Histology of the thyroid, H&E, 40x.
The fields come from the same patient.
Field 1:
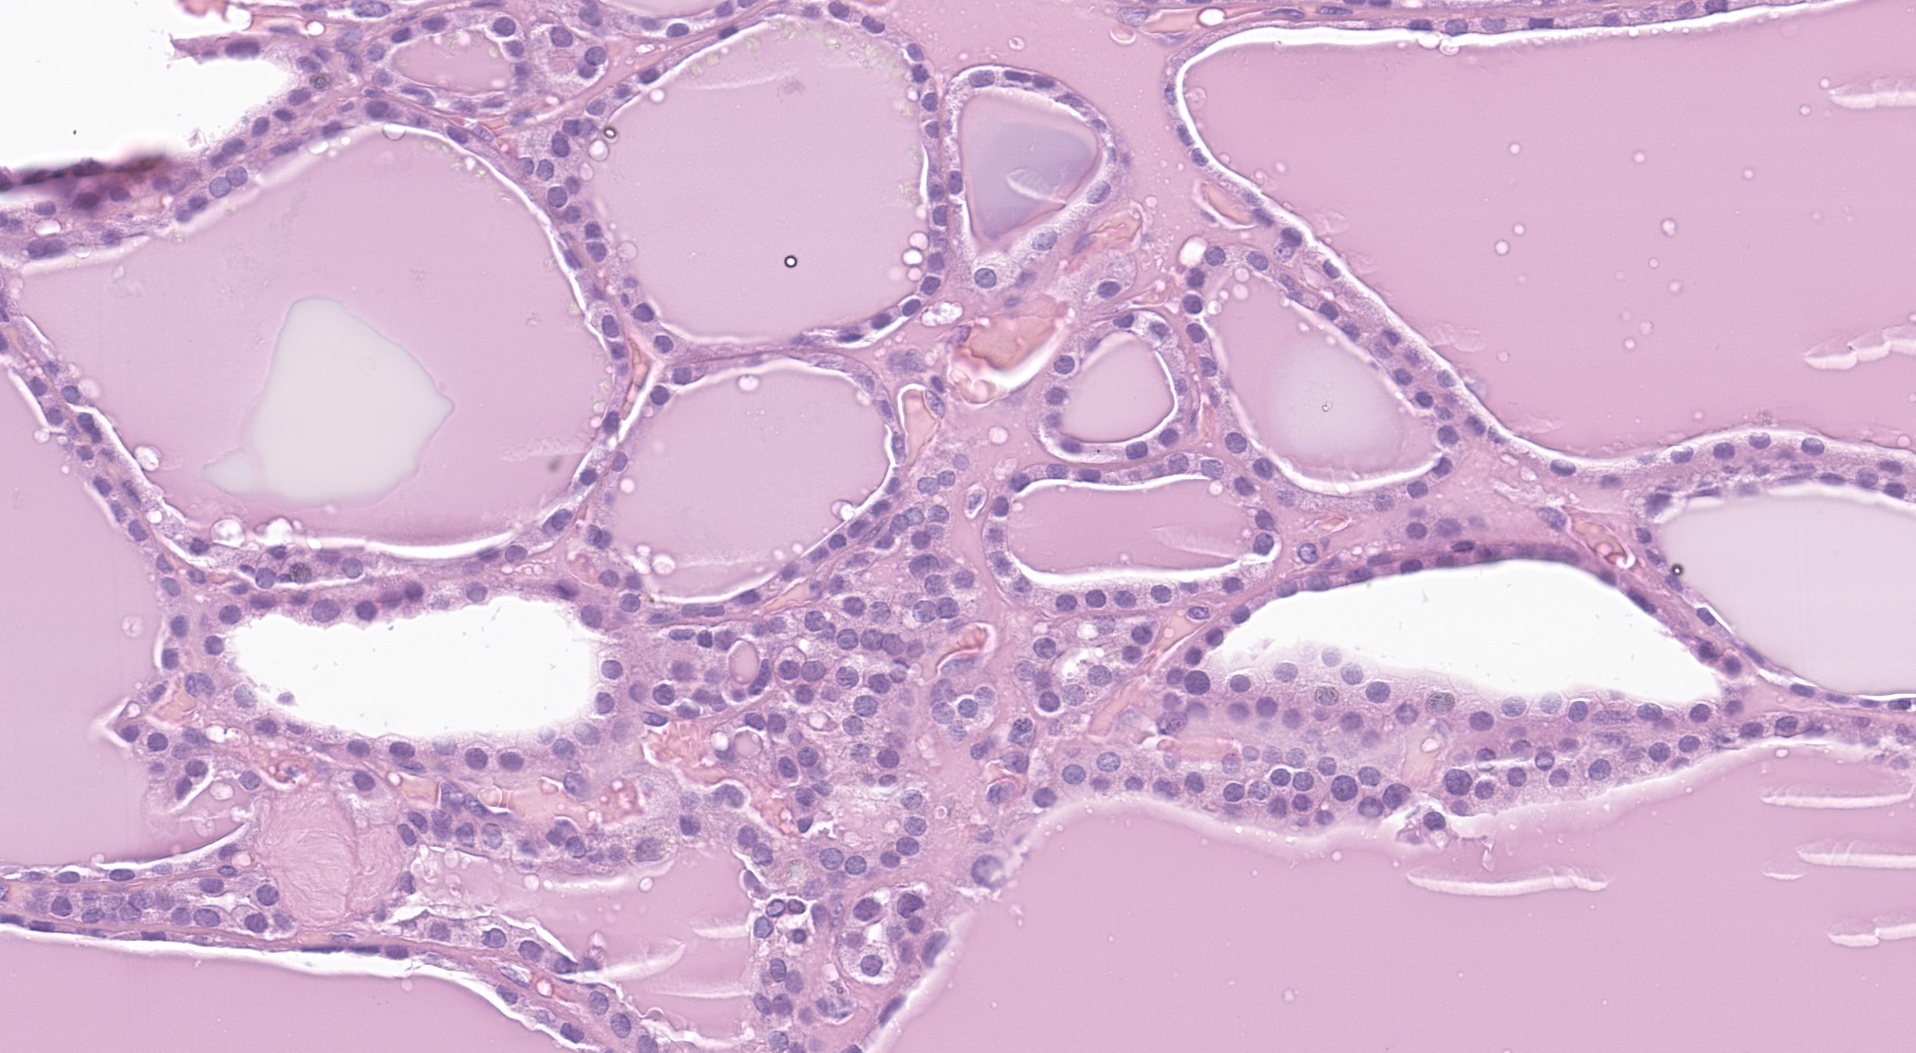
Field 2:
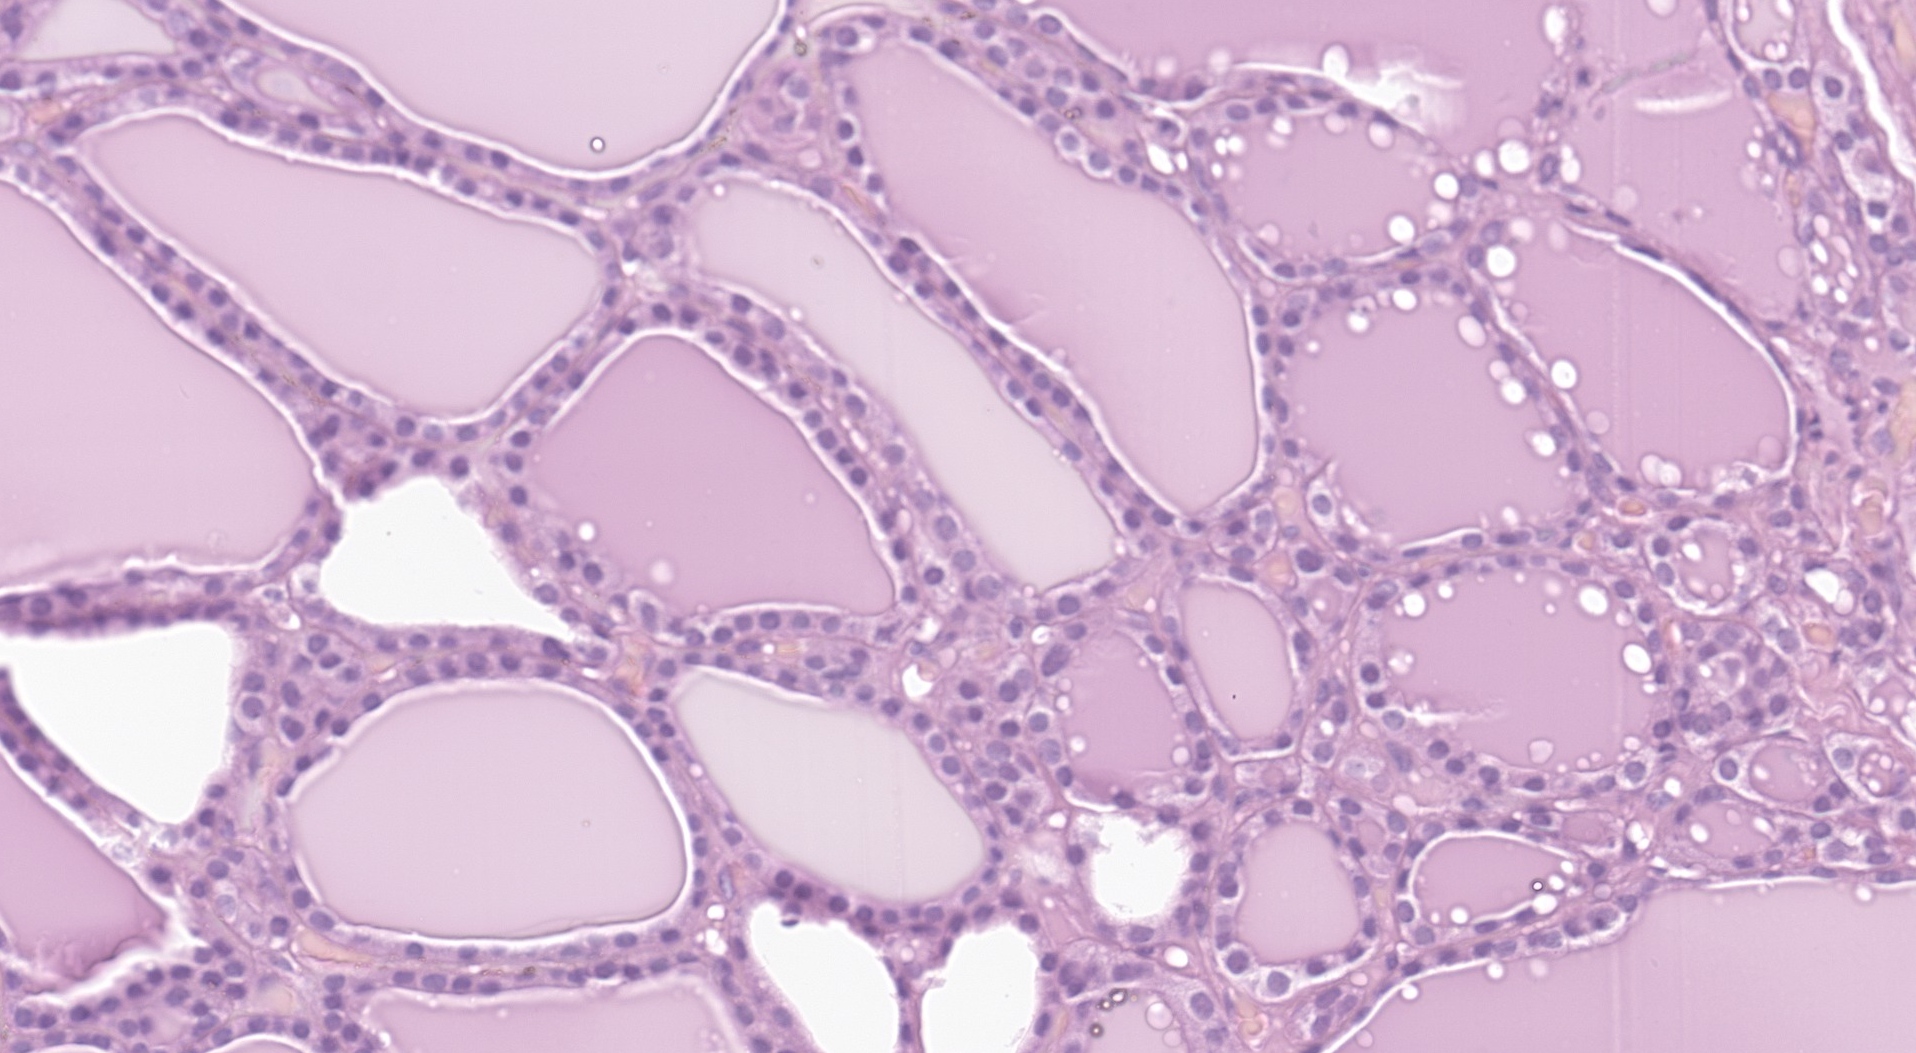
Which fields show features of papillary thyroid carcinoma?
None of them.